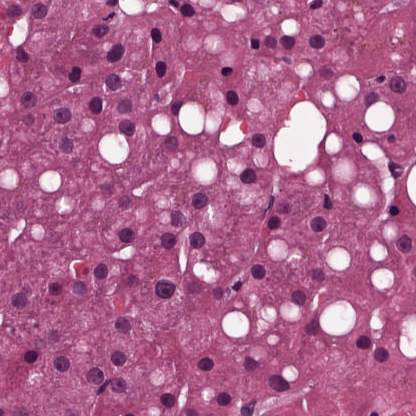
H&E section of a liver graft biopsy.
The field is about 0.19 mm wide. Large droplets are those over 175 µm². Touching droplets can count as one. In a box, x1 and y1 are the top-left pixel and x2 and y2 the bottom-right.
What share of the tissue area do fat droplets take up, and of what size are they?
About 9%.
Mostly small droplets by area: 2 large fat droplets (about 2.2% of the tissue) and about 55 small fat droplets.